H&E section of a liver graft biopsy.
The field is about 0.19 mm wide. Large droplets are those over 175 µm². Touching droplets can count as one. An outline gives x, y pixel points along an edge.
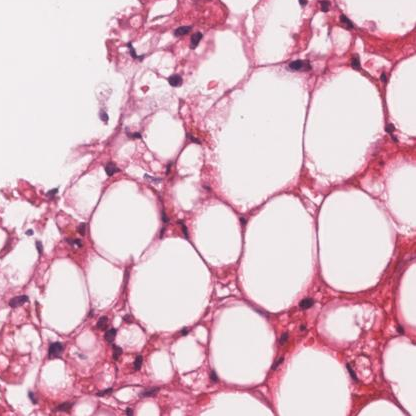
Steatosis: about 48% of the tissue area
Pattern: mostly large droplets by area
Droplets: about 20 large fat droplets (about 44% of the tissue) and about 25 small fat droplets
6 largest droplets:
(176, 237) (166, 239) (137, 267) (130, 285) (131, 299) (139, 316) (151, 329) (160, 333) (183, 328) (198, 312) (206, 292) (205, 266) (194, 248)
(238, 299) (227, 306) (217, 323) (212, 340) (213, 364) (224, 379) (232, 382) (255, 383) (266, 376) (272, 365) (276, 335) (272, 327) (259, 317) (245, 300)
(273, 69) (266, 69) (252, 78) (233, 105) (221, 132) (221, 185) (226, 194) (242, 207) (254, 207) (275, 192) (303, 157) (307, 89) (297, 78)
(285, 194) (272, 199) (249, 222) (242, 279) (249, 293) (276, 309) (294, 299) (307, 282) (313, 249) (313, 225) (308, 209) (298, 198)
(347, 69) (320, 89) (310, 105) (308, 150) (319, 173) (330, 178) (350, 175) (362, 165) (382, 125) (382, 104) (378, 90) (368, 79)
(335, 190) (323, 198) (319, 207) (319, 244) (324, 271) (335, 288) (363, 290) (372, 286) (380, 275) (392, 248) (394, 231) (375, 199) (359, 191)